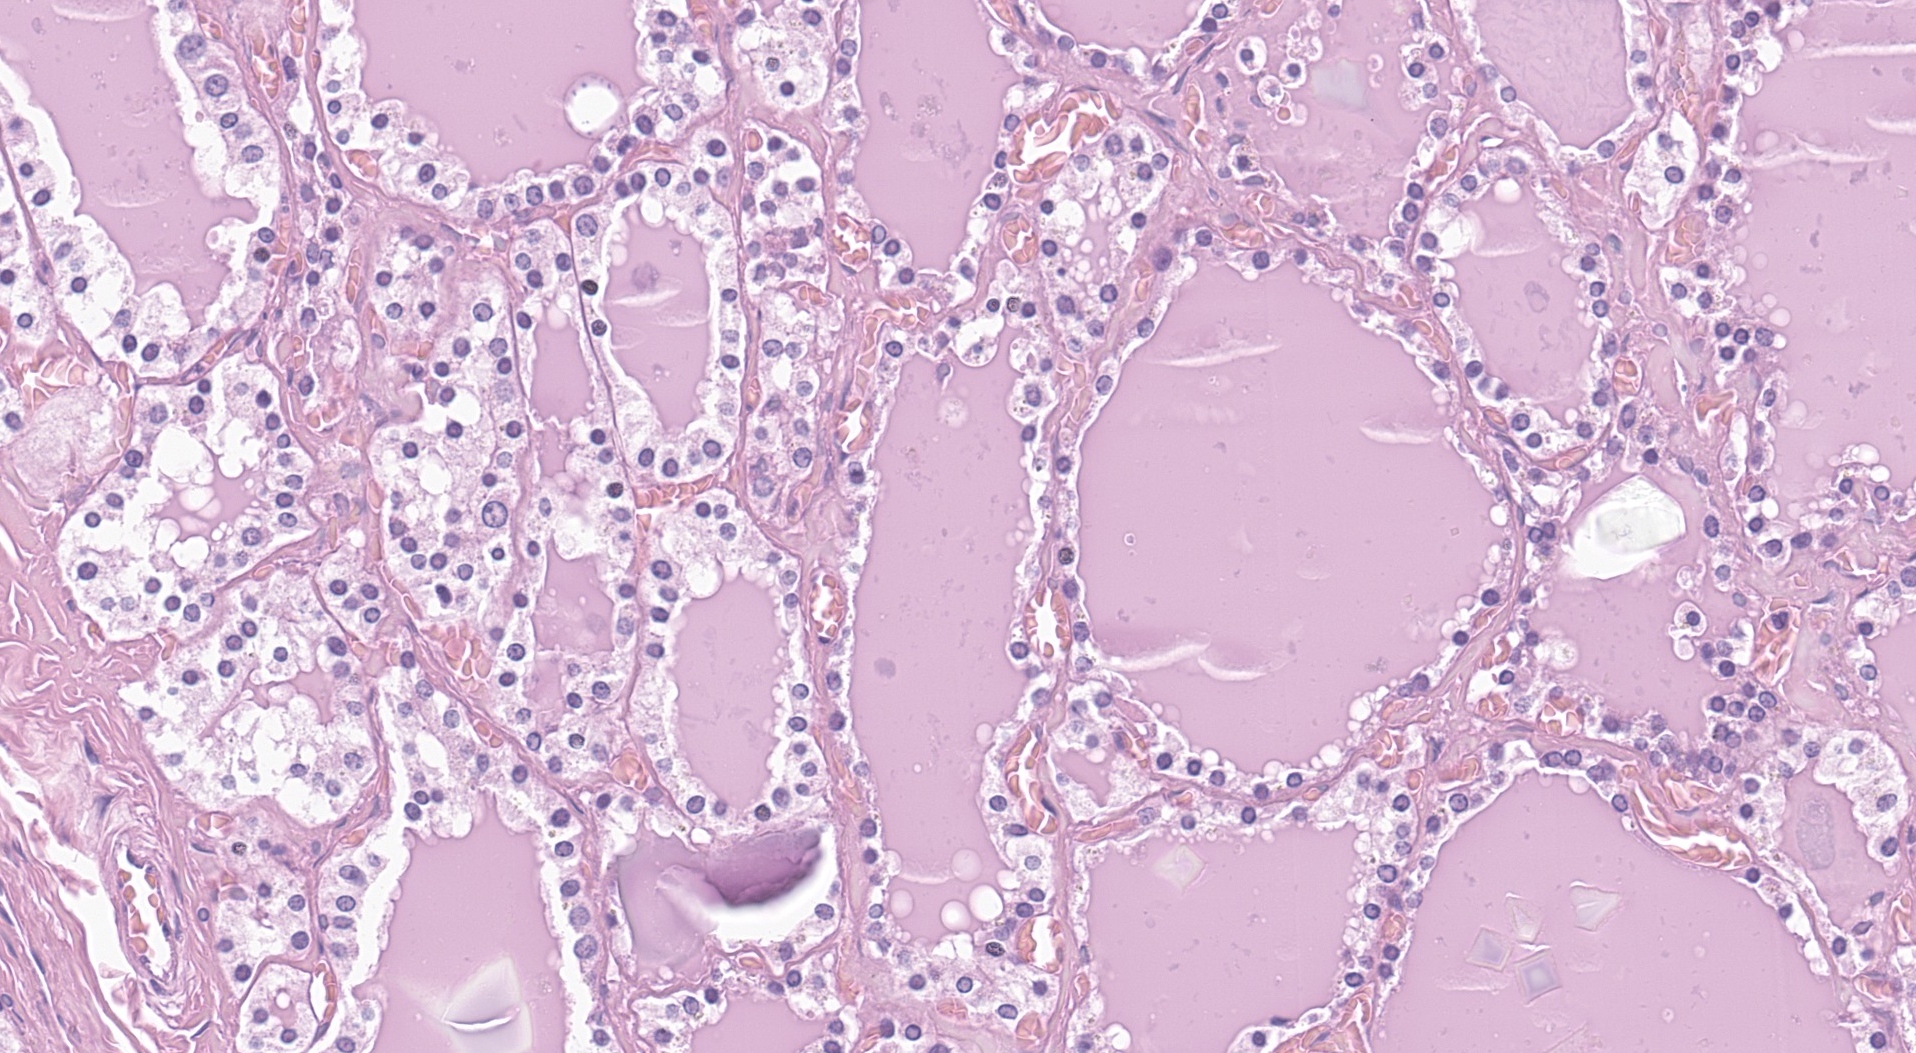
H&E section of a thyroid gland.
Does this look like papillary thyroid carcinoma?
No. Features of papillary thyroid carcinoma are not seen.